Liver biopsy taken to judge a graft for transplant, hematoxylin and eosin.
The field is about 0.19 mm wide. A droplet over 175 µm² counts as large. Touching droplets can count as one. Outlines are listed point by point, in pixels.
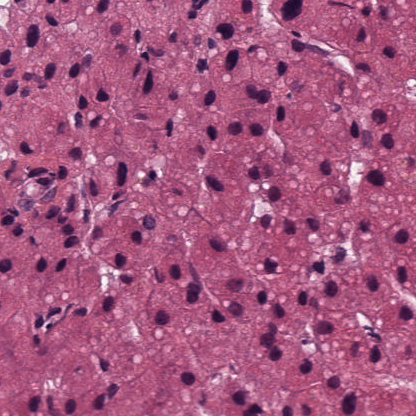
Fat droplets take up about 0.8% of the tissue in this field, only small droplets, about 35 in all.